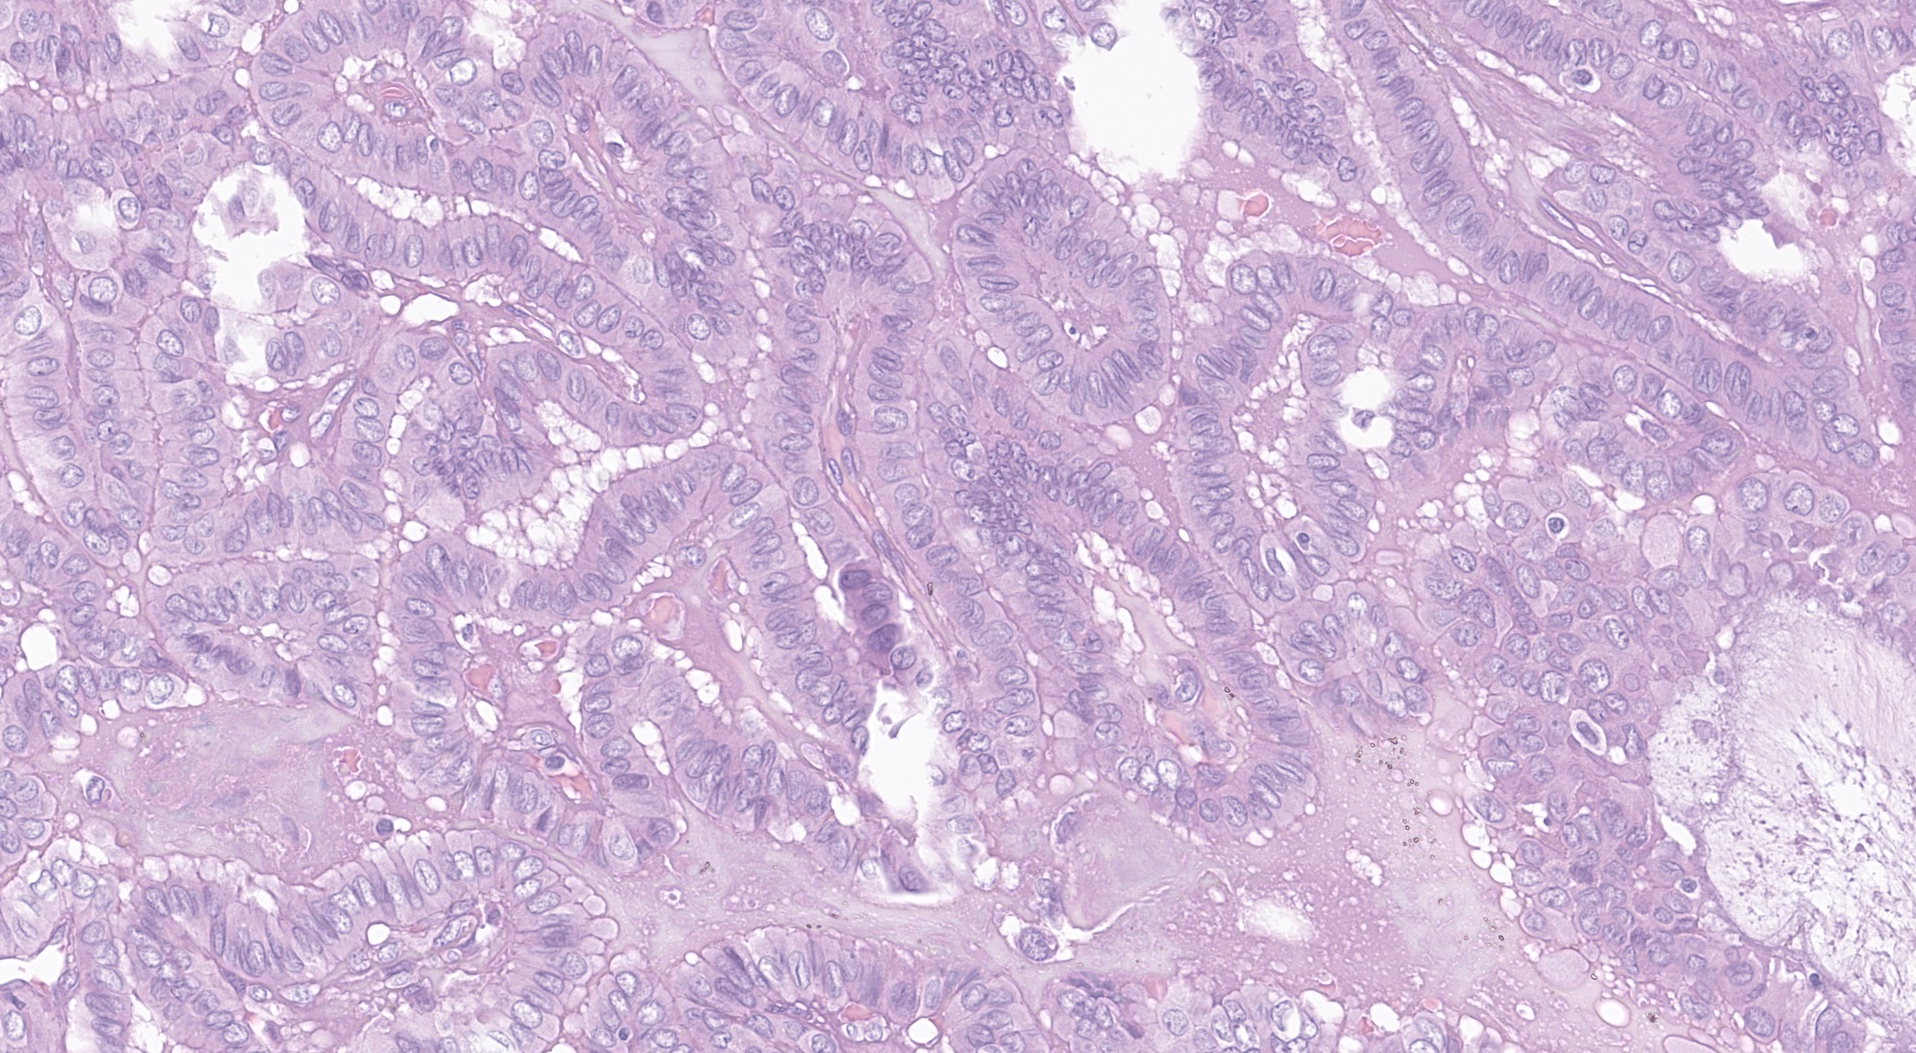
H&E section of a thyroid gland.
Impression: consistent with papillary carcinoma.